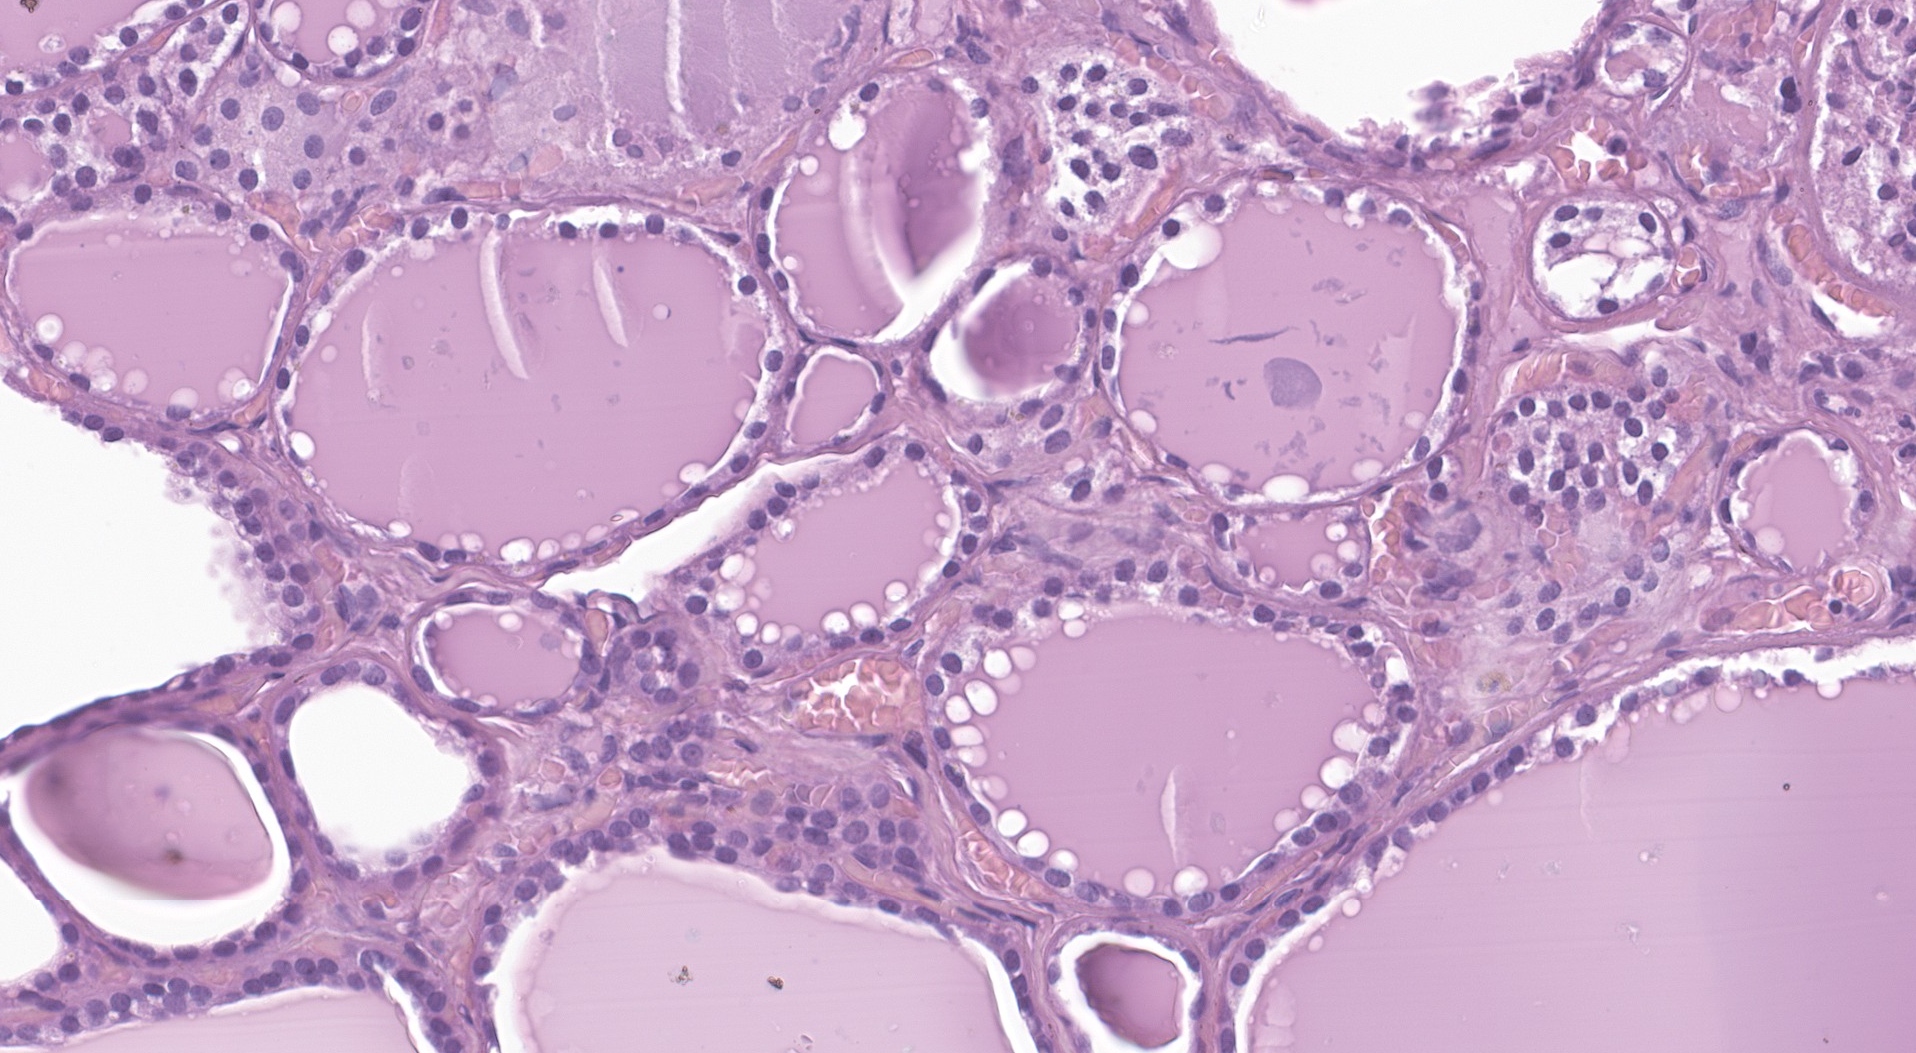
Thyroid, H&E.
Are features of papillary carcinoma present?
No. Features of papillary thyroid carcinoma are not seen.